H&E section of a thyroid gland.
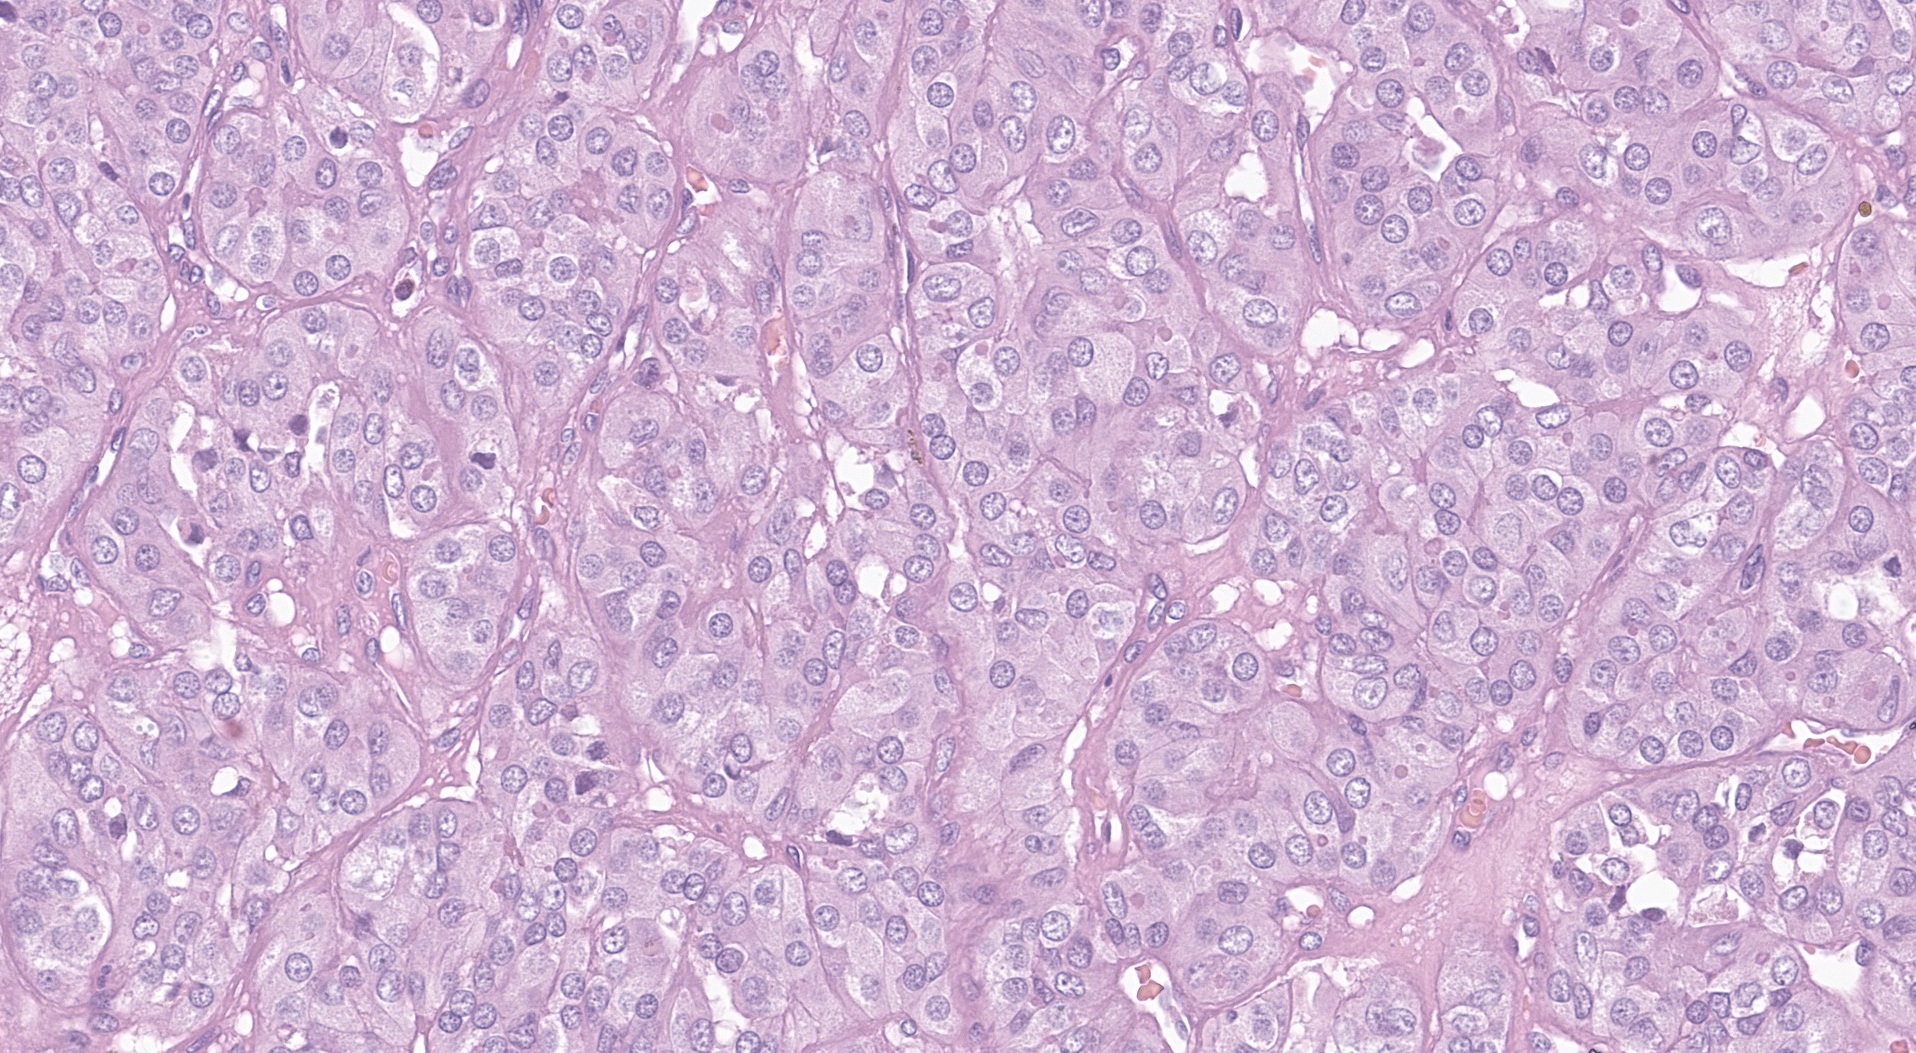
The findings are consistent with papillary carcinoma of the thyroid.